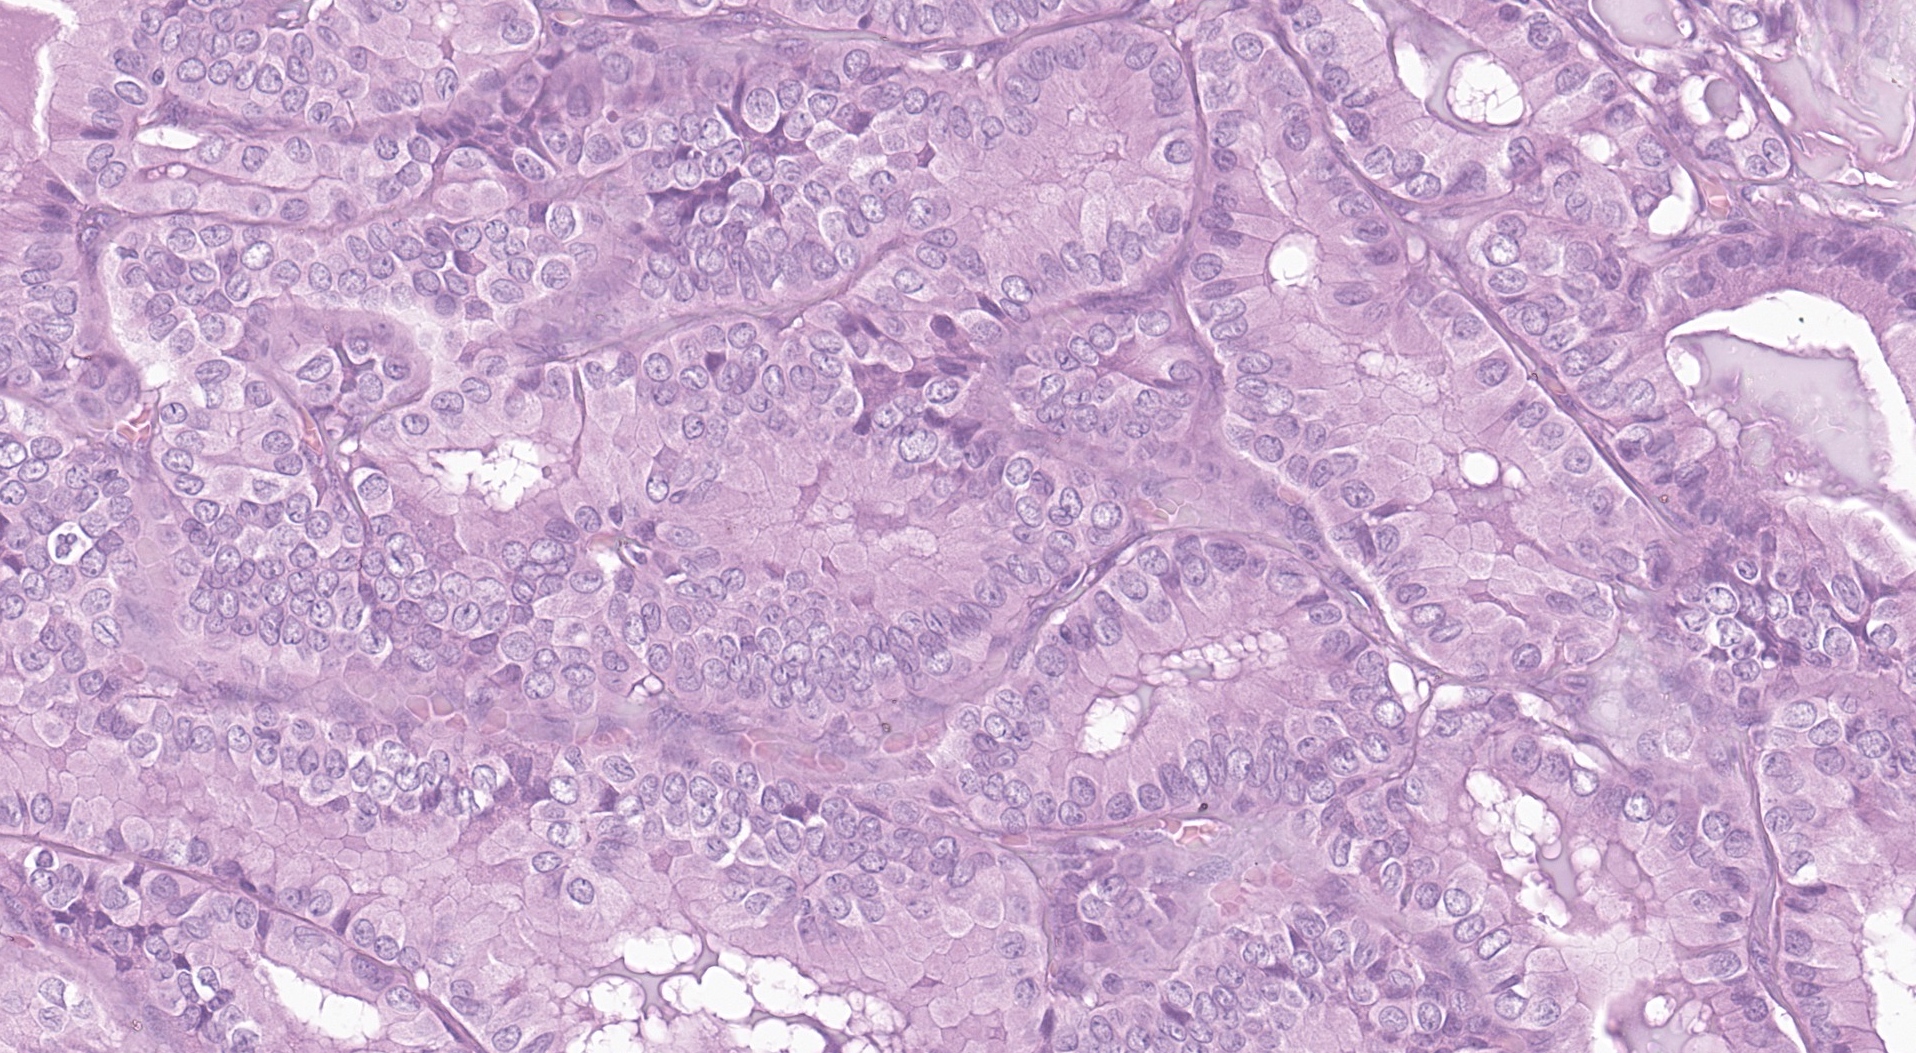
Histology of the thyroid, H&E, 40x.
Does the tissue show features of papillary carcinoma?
Yes. The appearance is that of papillary thyroid carcinoma.